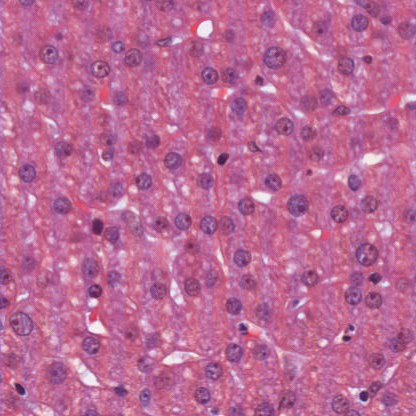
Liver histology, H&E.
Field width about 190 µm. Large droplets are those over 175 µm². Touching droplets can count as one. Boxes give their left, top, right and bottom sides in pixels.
Fat droplets take up about 0.7% of the tissue in this field, only small droplets, about 15 in all.